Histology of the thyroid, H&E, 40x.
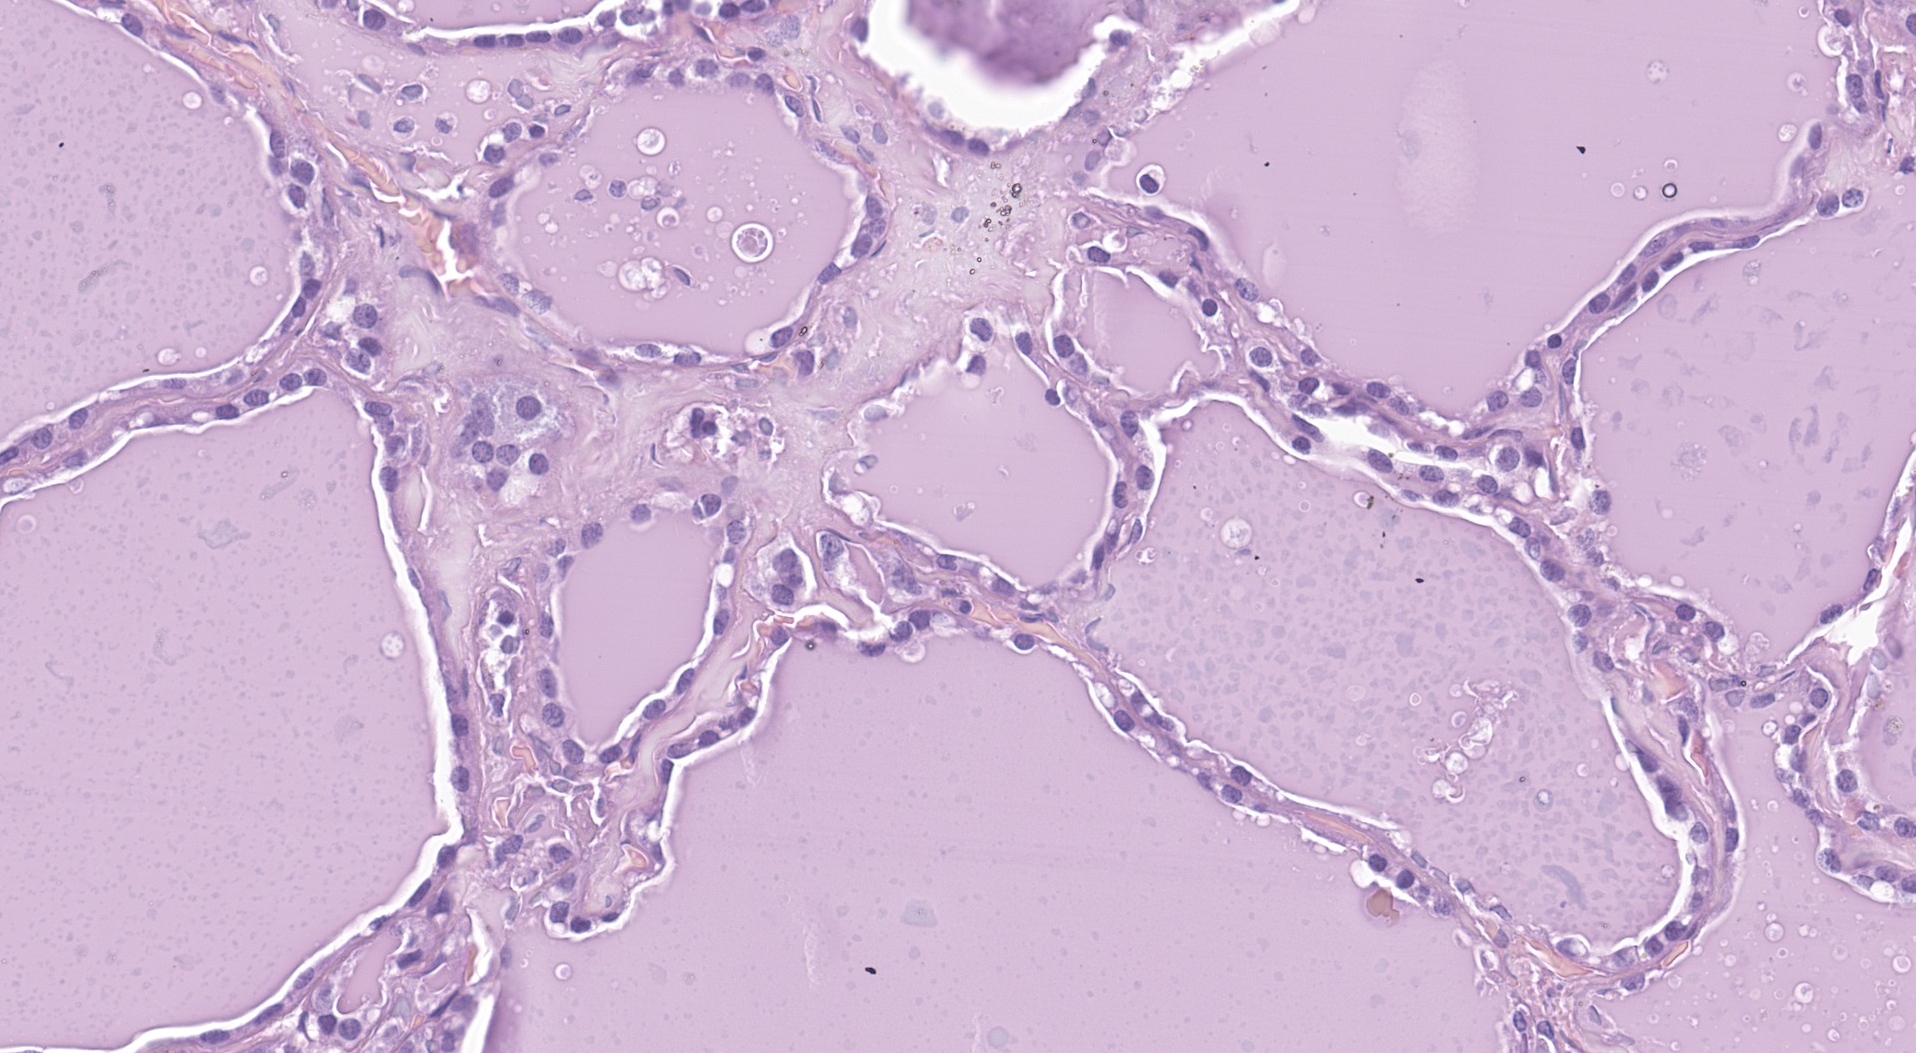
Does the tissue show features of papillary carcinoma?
No. There are no features of papillary thyroid carcinoma.